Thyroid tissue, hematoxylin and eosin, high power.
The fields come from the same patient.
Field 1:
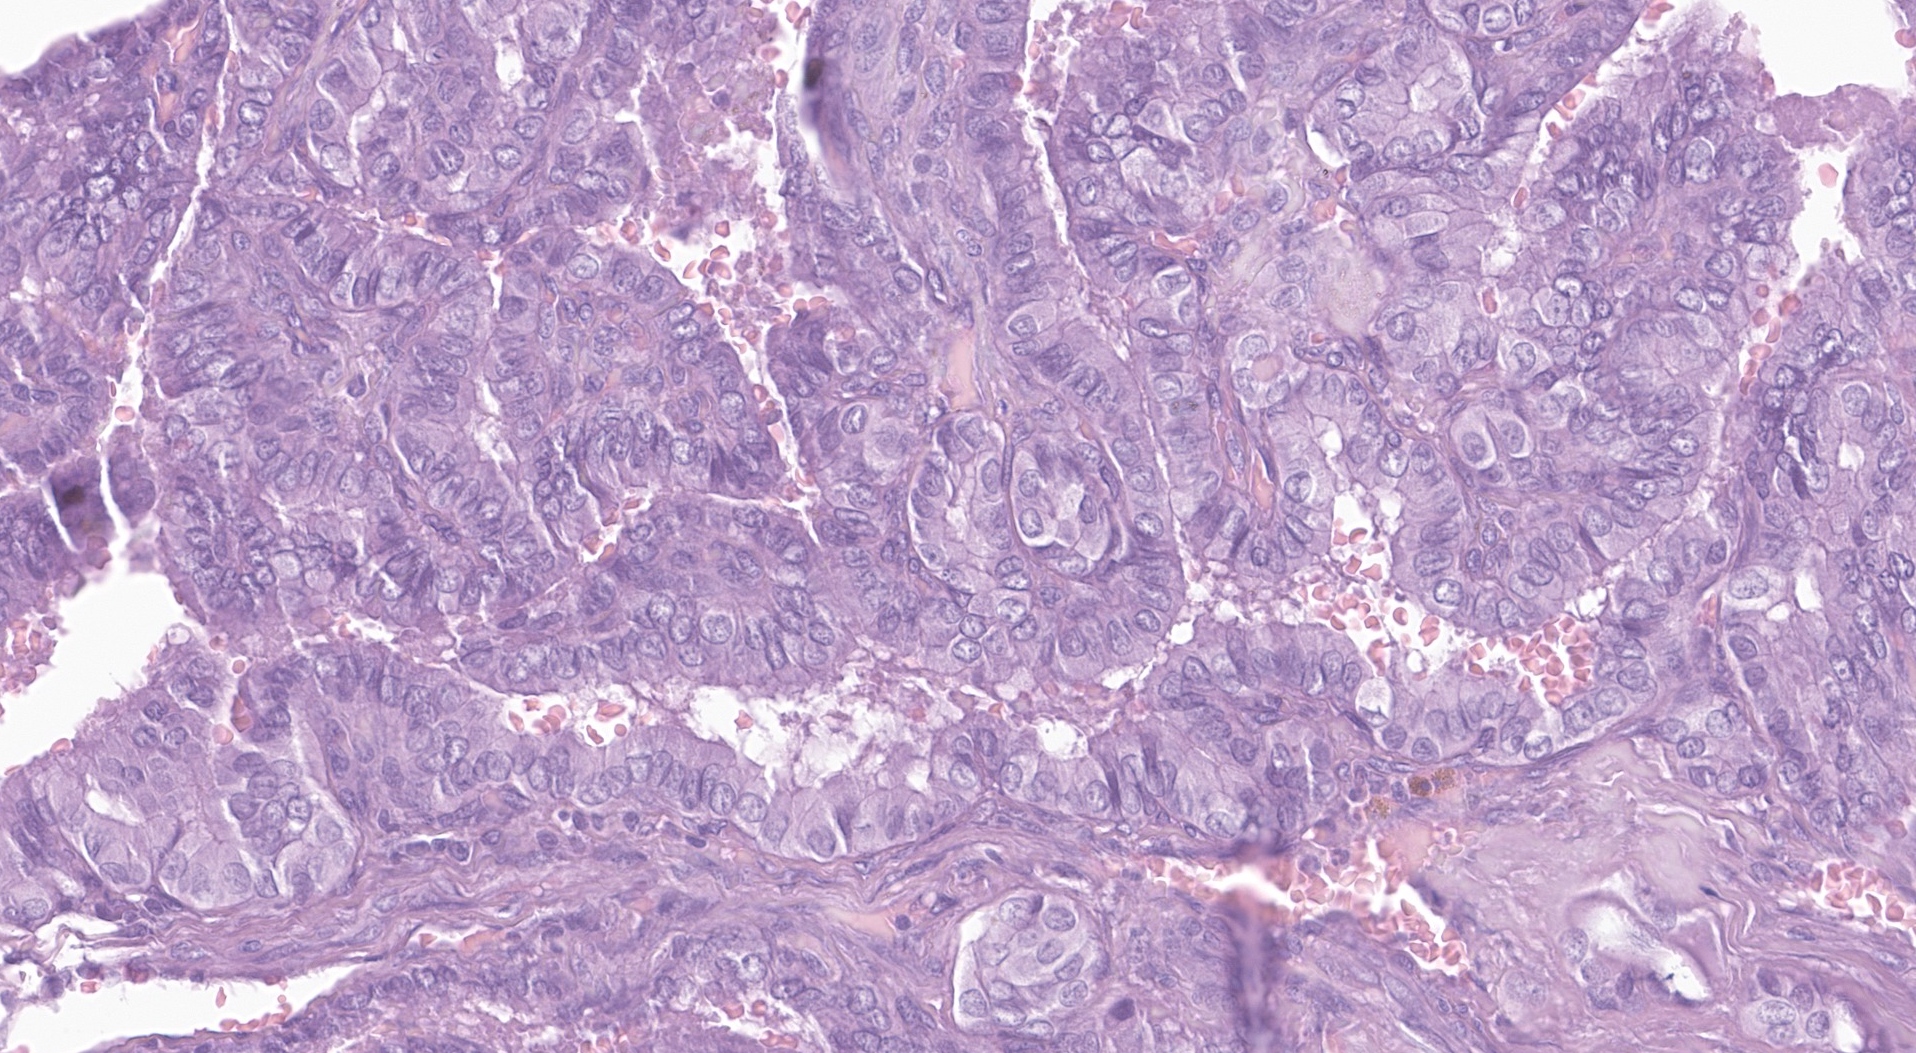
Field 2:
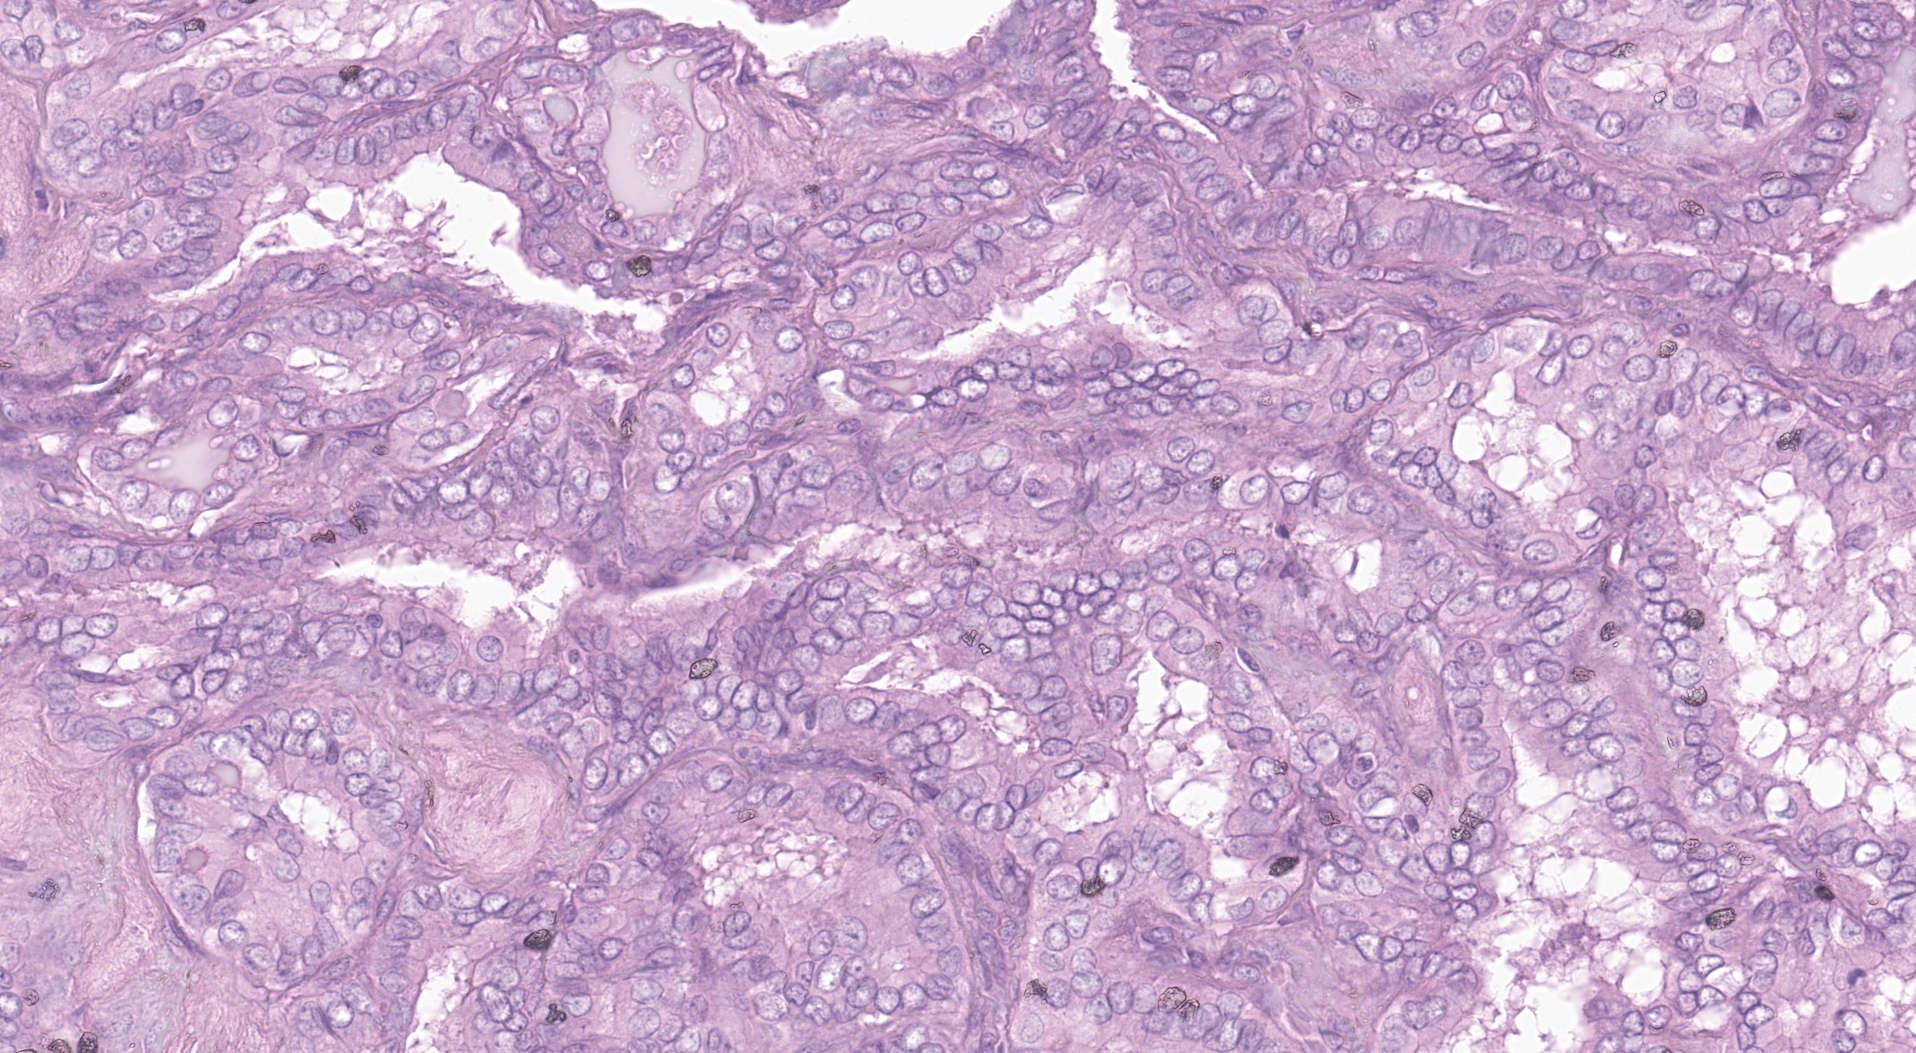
The findings are consistent with papillary carcinoma of the thyroid.